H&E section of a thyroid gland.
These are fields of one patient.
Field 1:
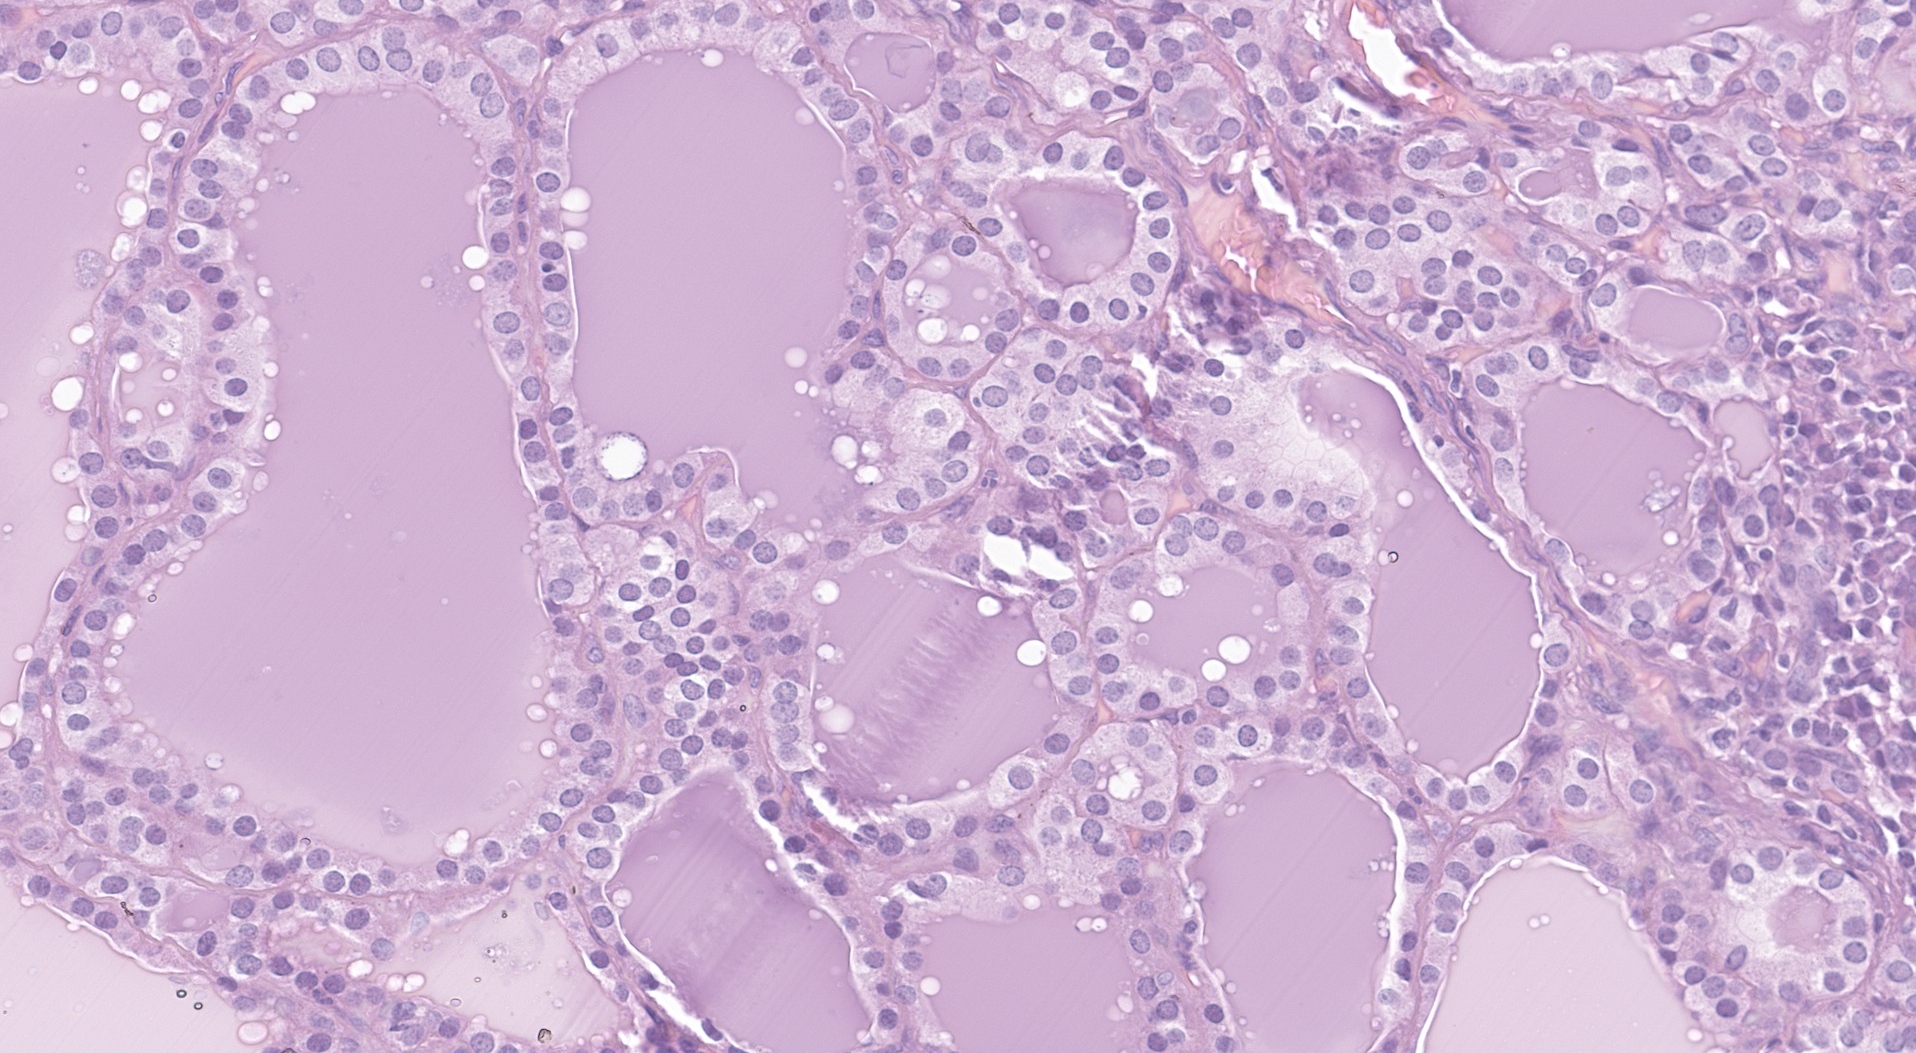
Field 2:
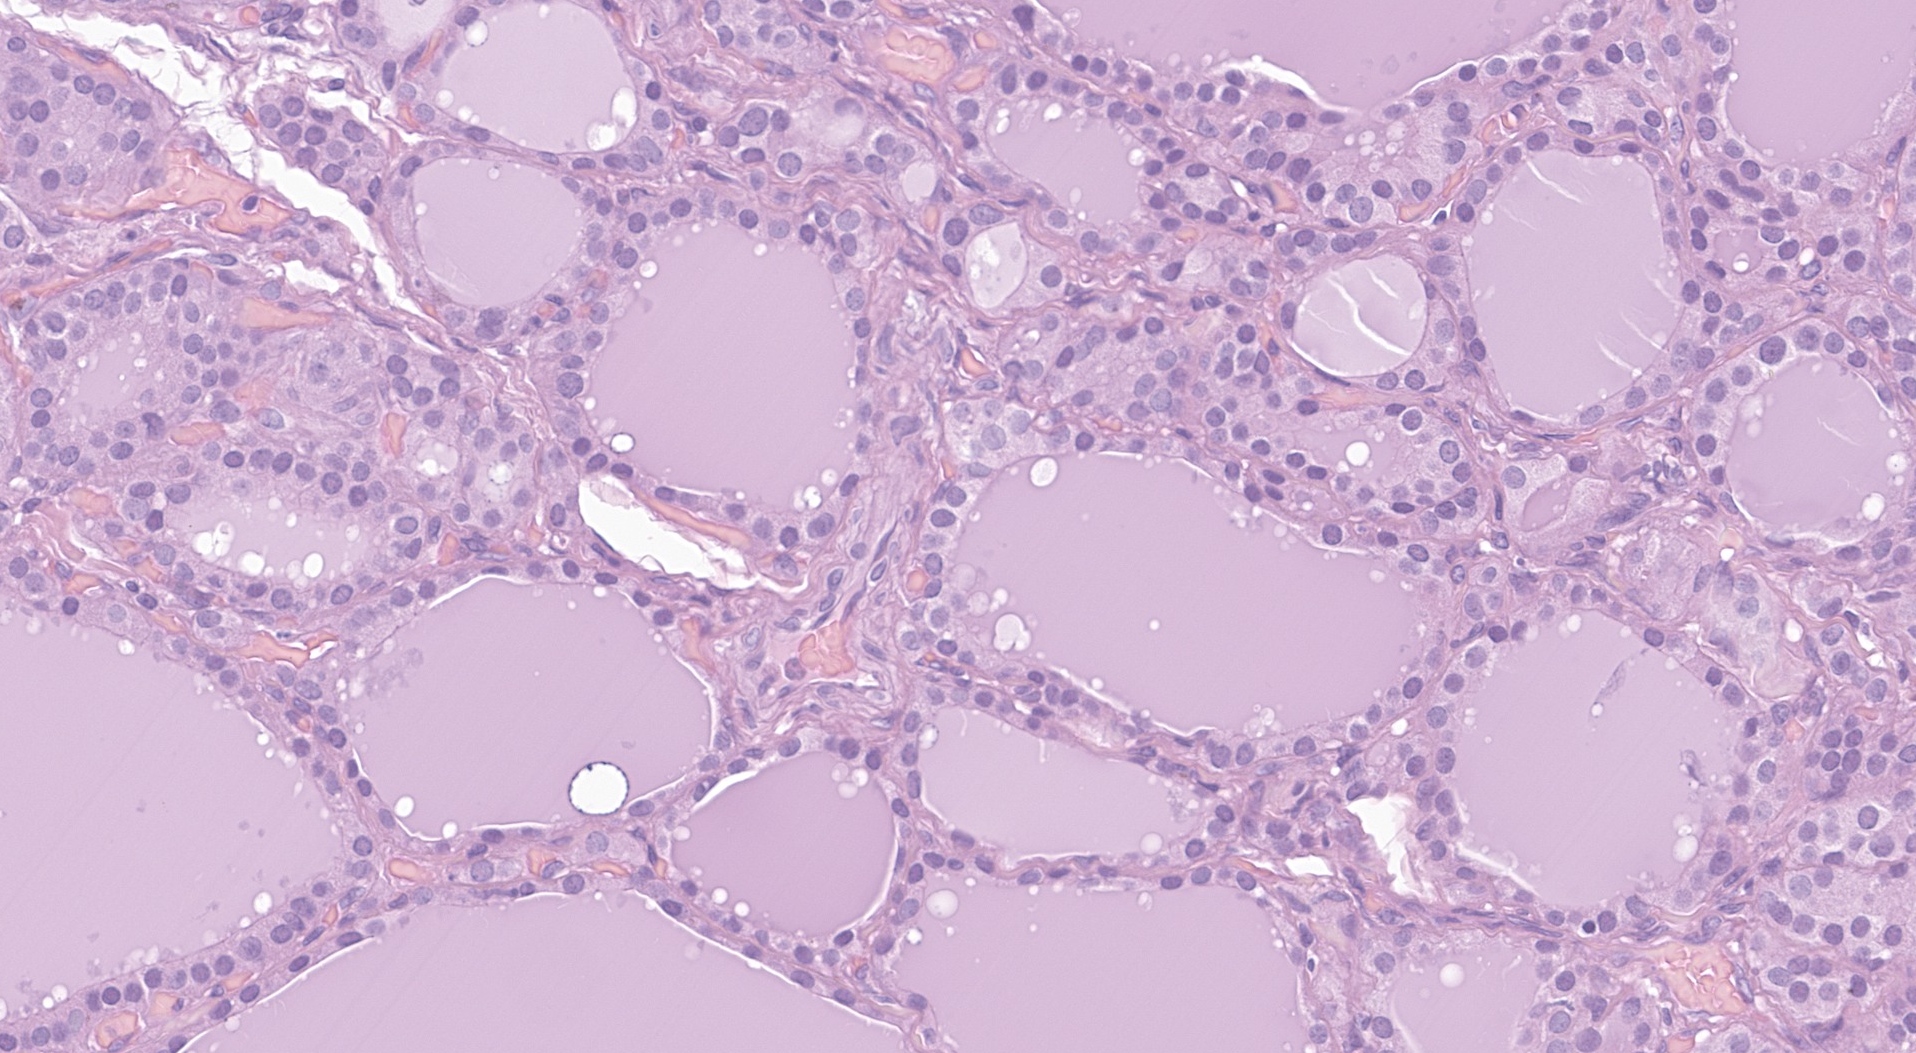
Impression: thyroid tissue without features of papillary carcinoma.